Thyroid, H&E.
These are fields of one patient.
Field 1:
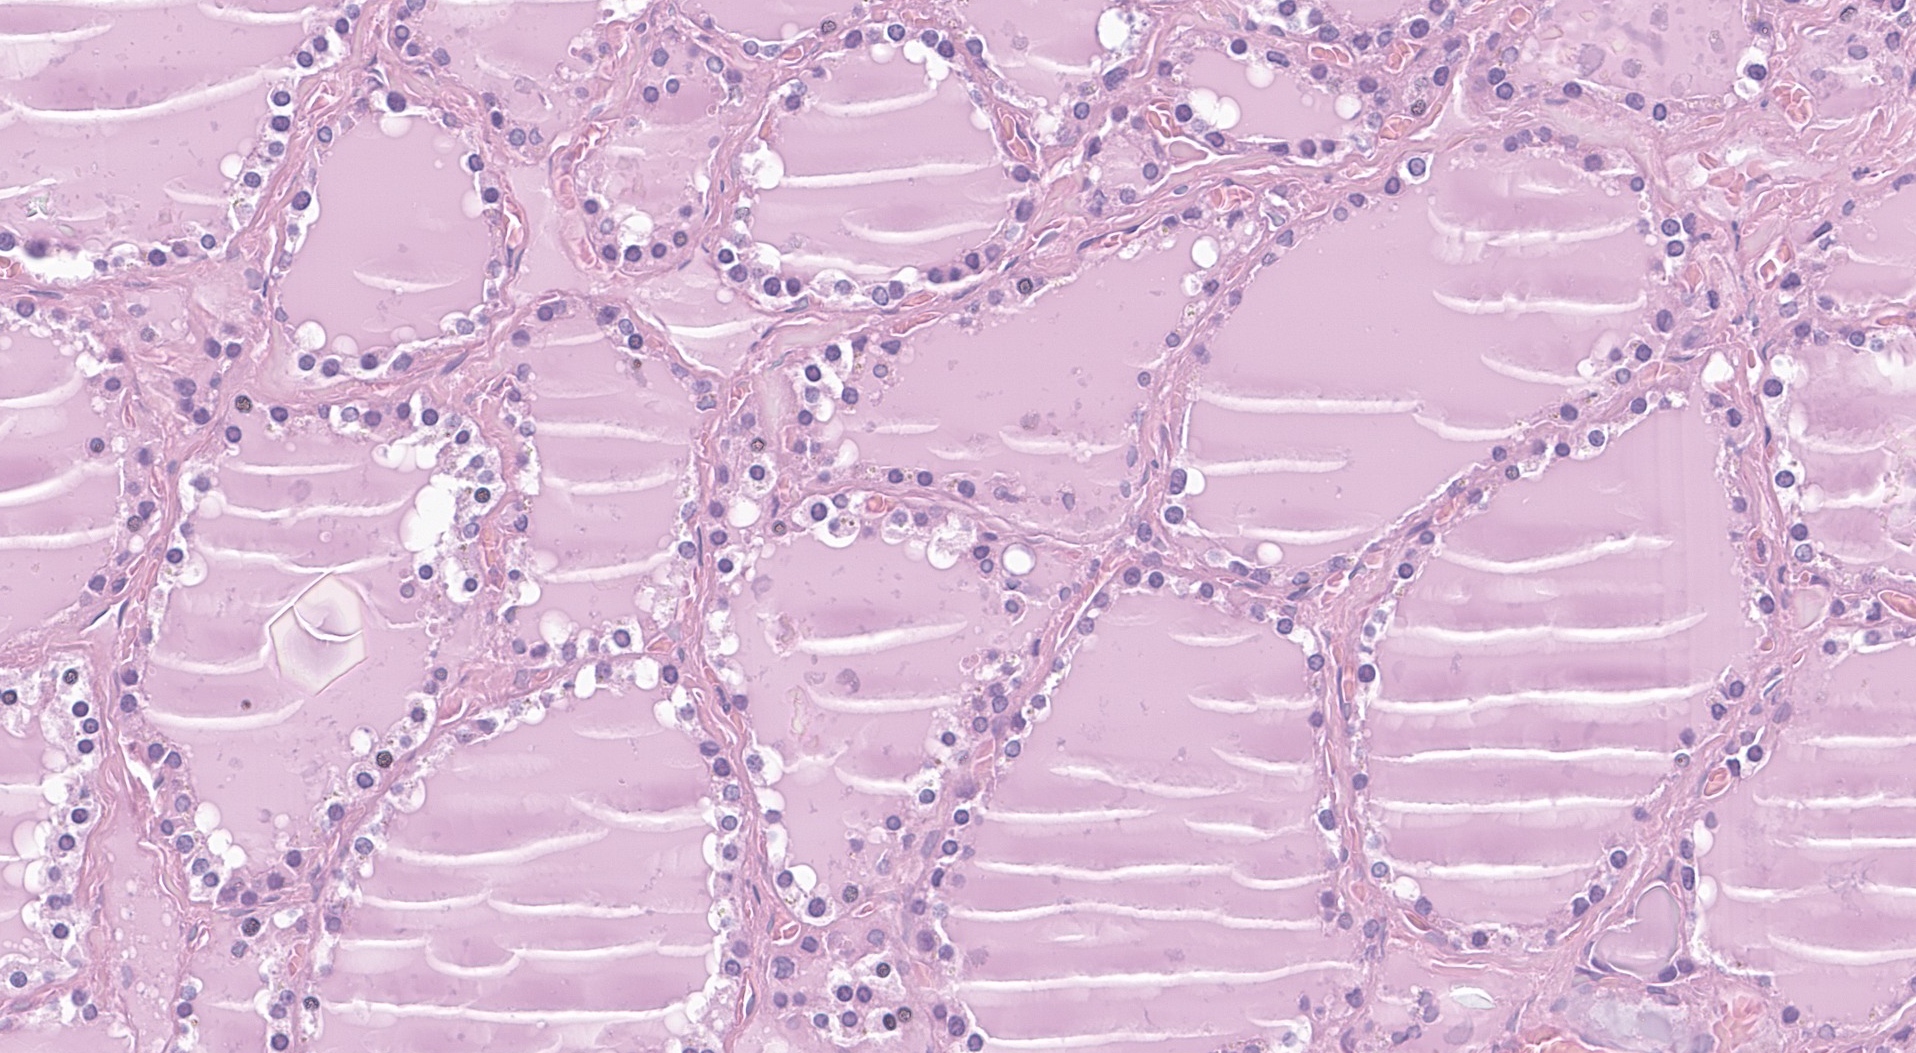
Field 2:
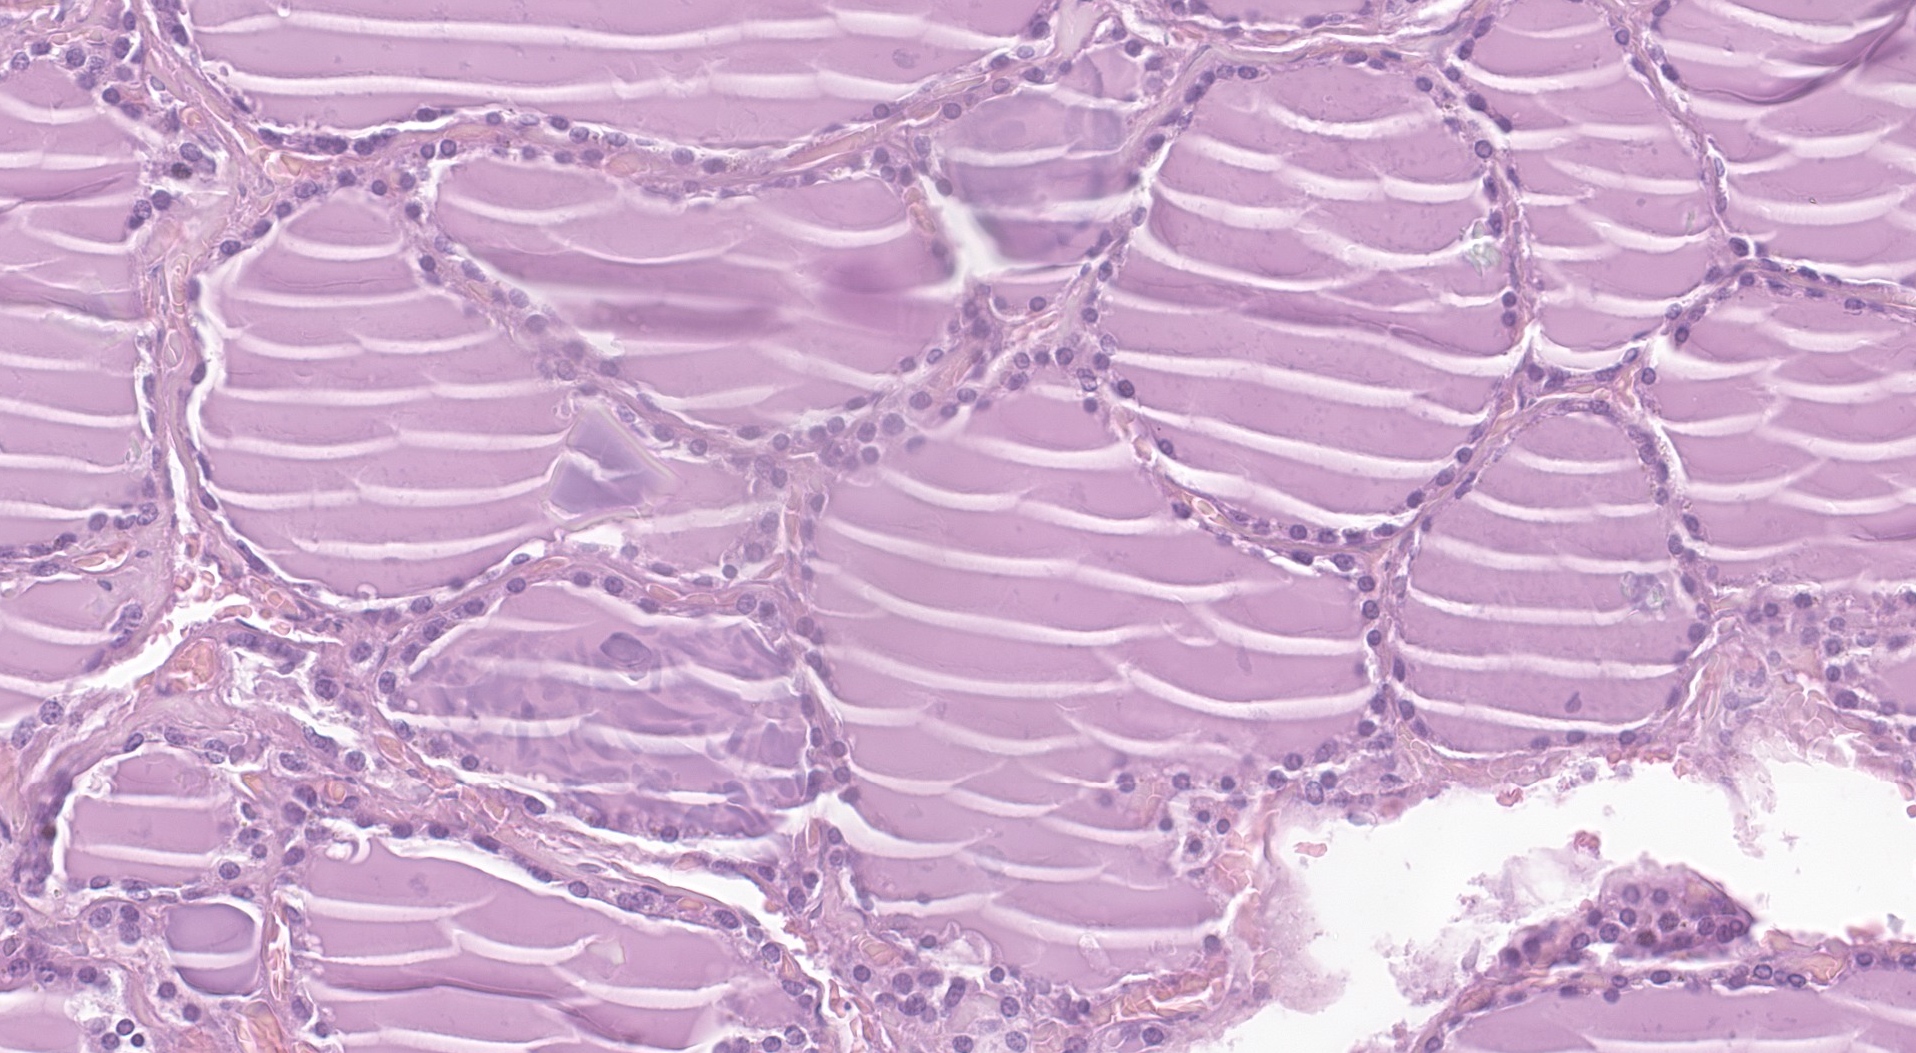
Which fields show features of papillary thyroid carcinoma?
None of them.